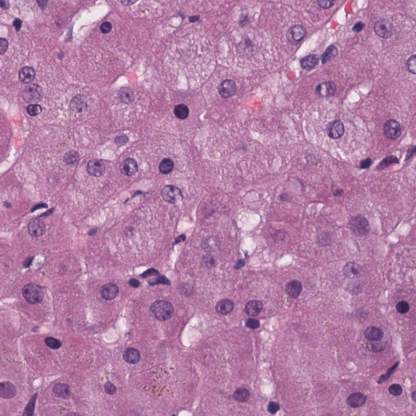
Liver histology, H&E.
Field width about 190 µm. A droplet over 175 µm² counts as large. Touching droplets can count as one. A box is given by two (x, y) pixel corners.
Steatosis: under 0.5% of the tissue area
Pattern: a single small droplet
Droplets: 1 small fat droplet